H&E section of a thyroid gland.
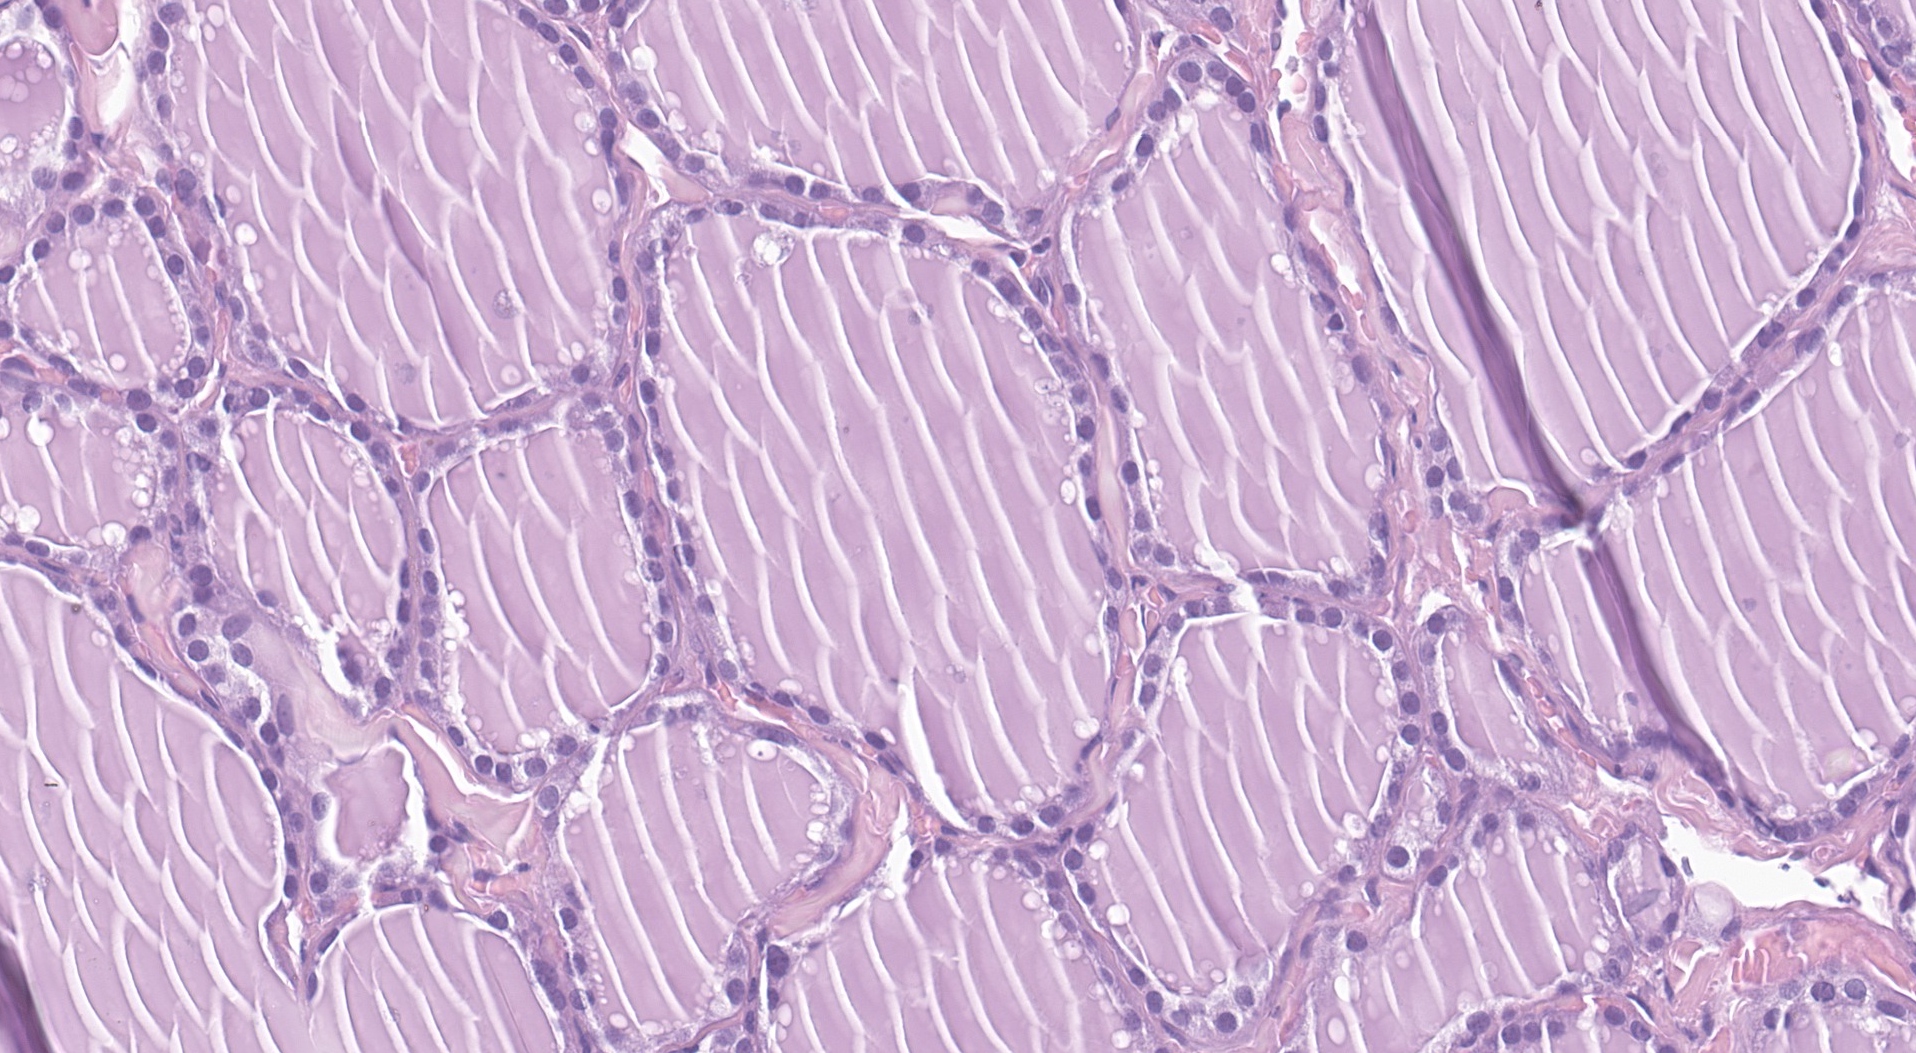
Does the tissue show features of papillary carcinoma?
No. There are no features of papillary thyroid carcinoma.